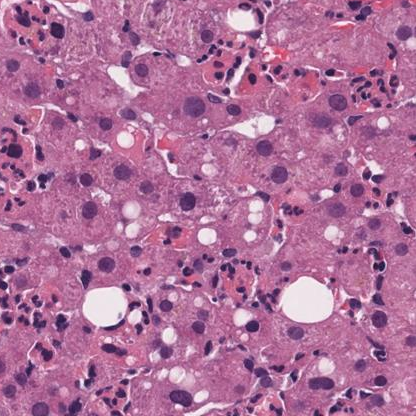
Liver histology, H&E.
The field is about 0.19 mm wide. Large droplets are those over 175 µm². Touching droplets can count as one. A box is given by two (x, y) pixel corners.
Fat droplets take up about 4% of the tissue in this field, a mix of large and small droplets: 2 large droplets (about 1.9% of the tissue) and about 40 small droplets.